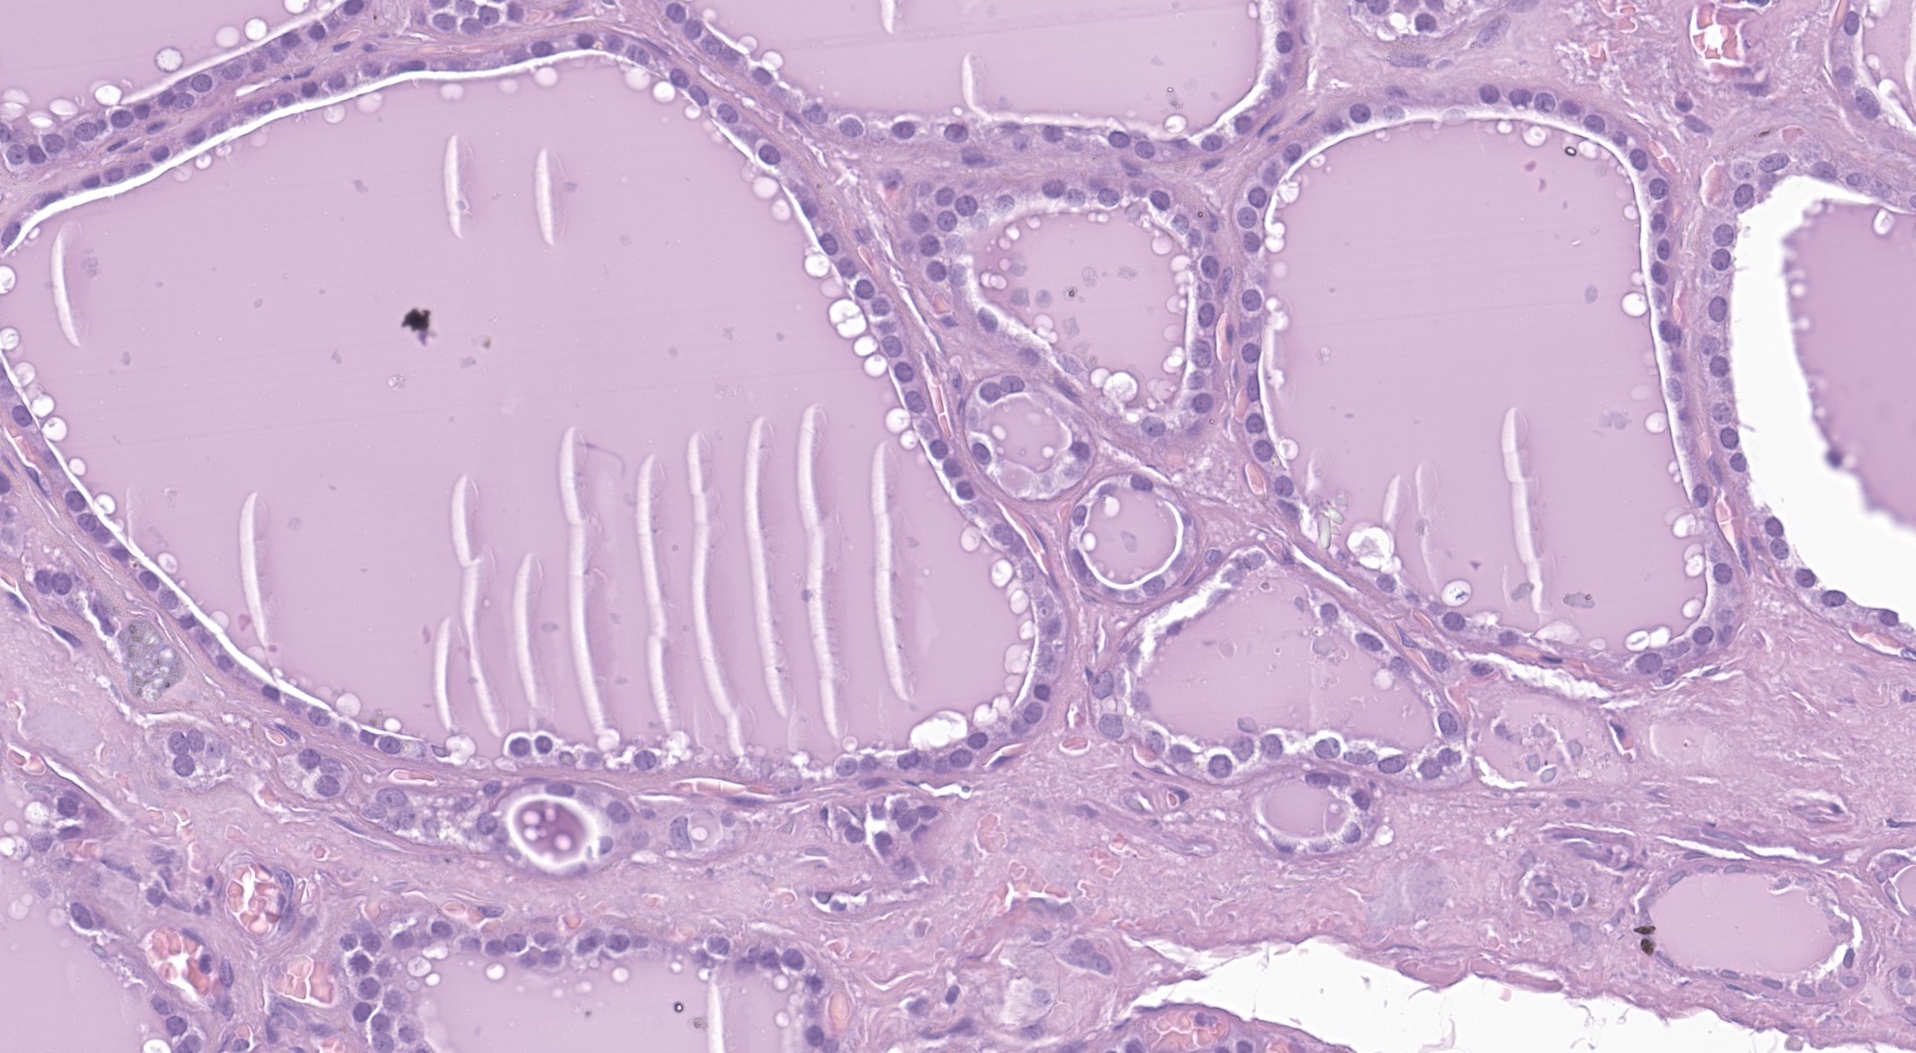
Thyroid, H&E.
Findings: no features of papillary thyroid carcinoma.